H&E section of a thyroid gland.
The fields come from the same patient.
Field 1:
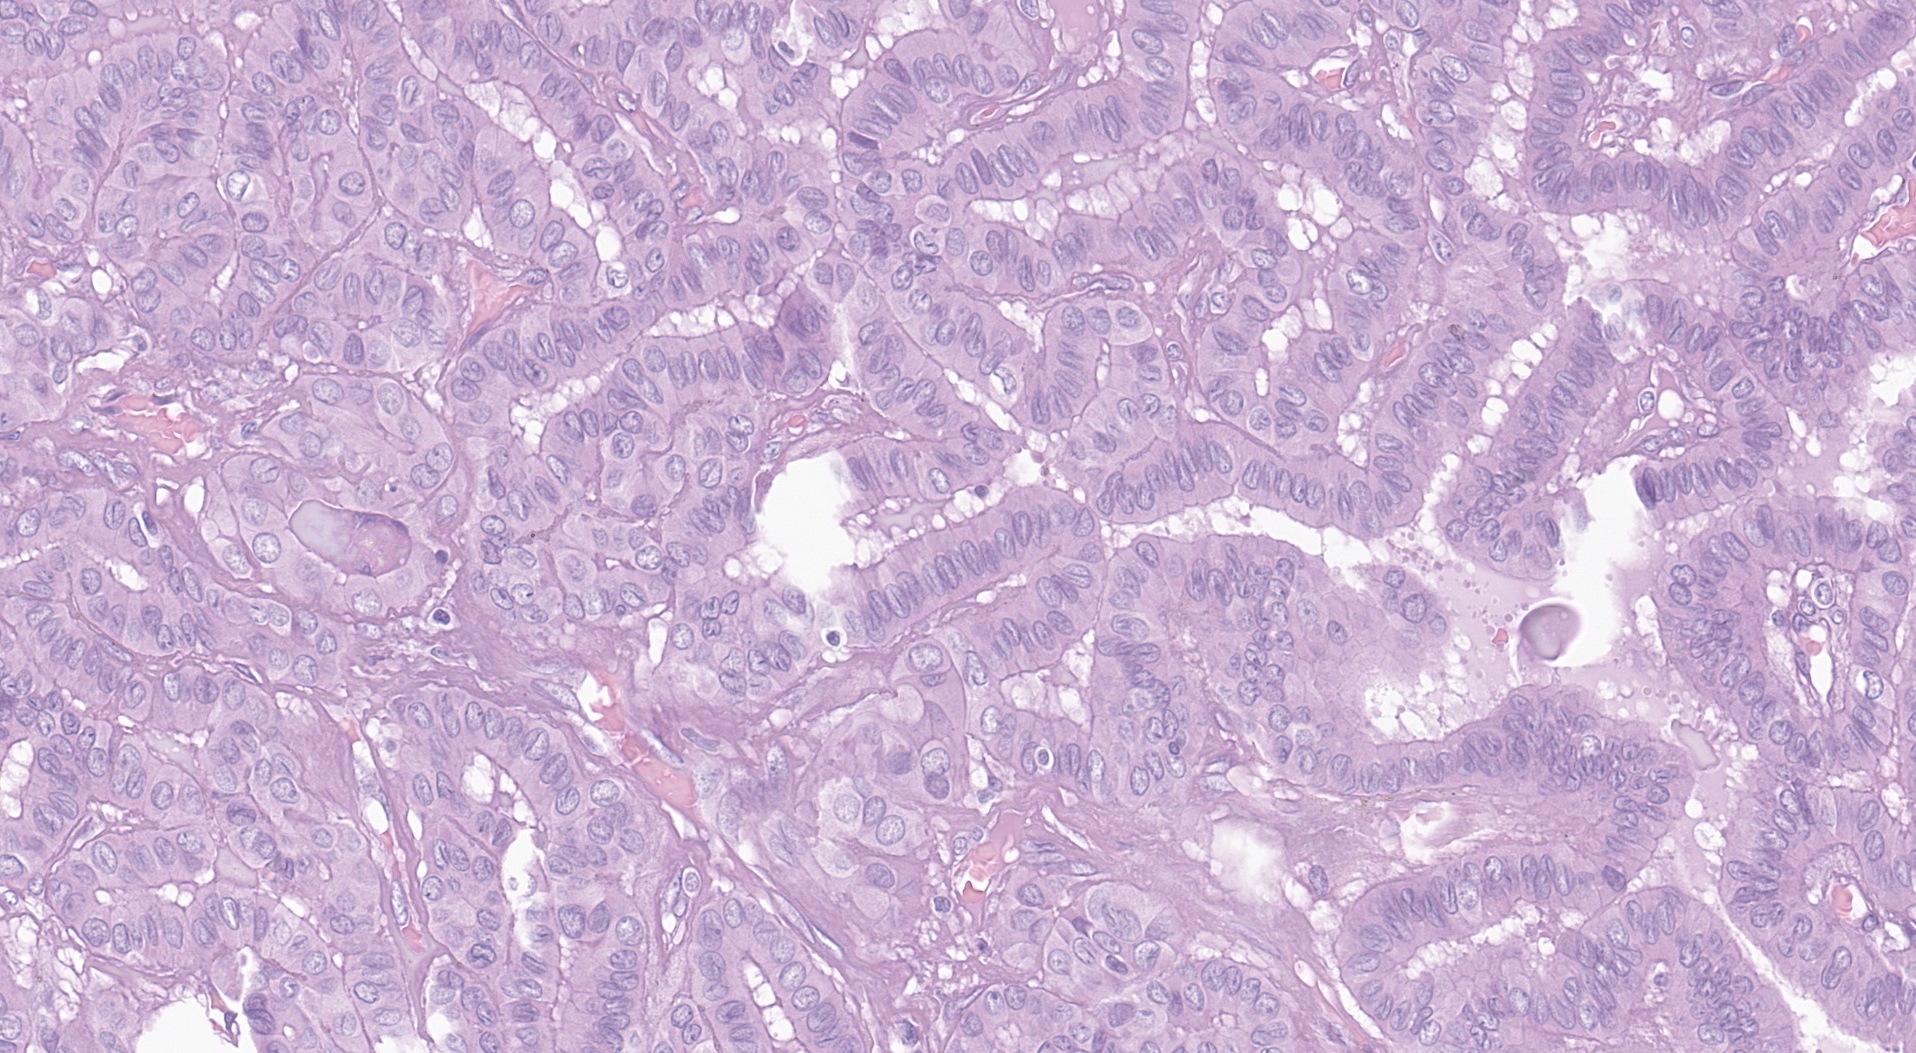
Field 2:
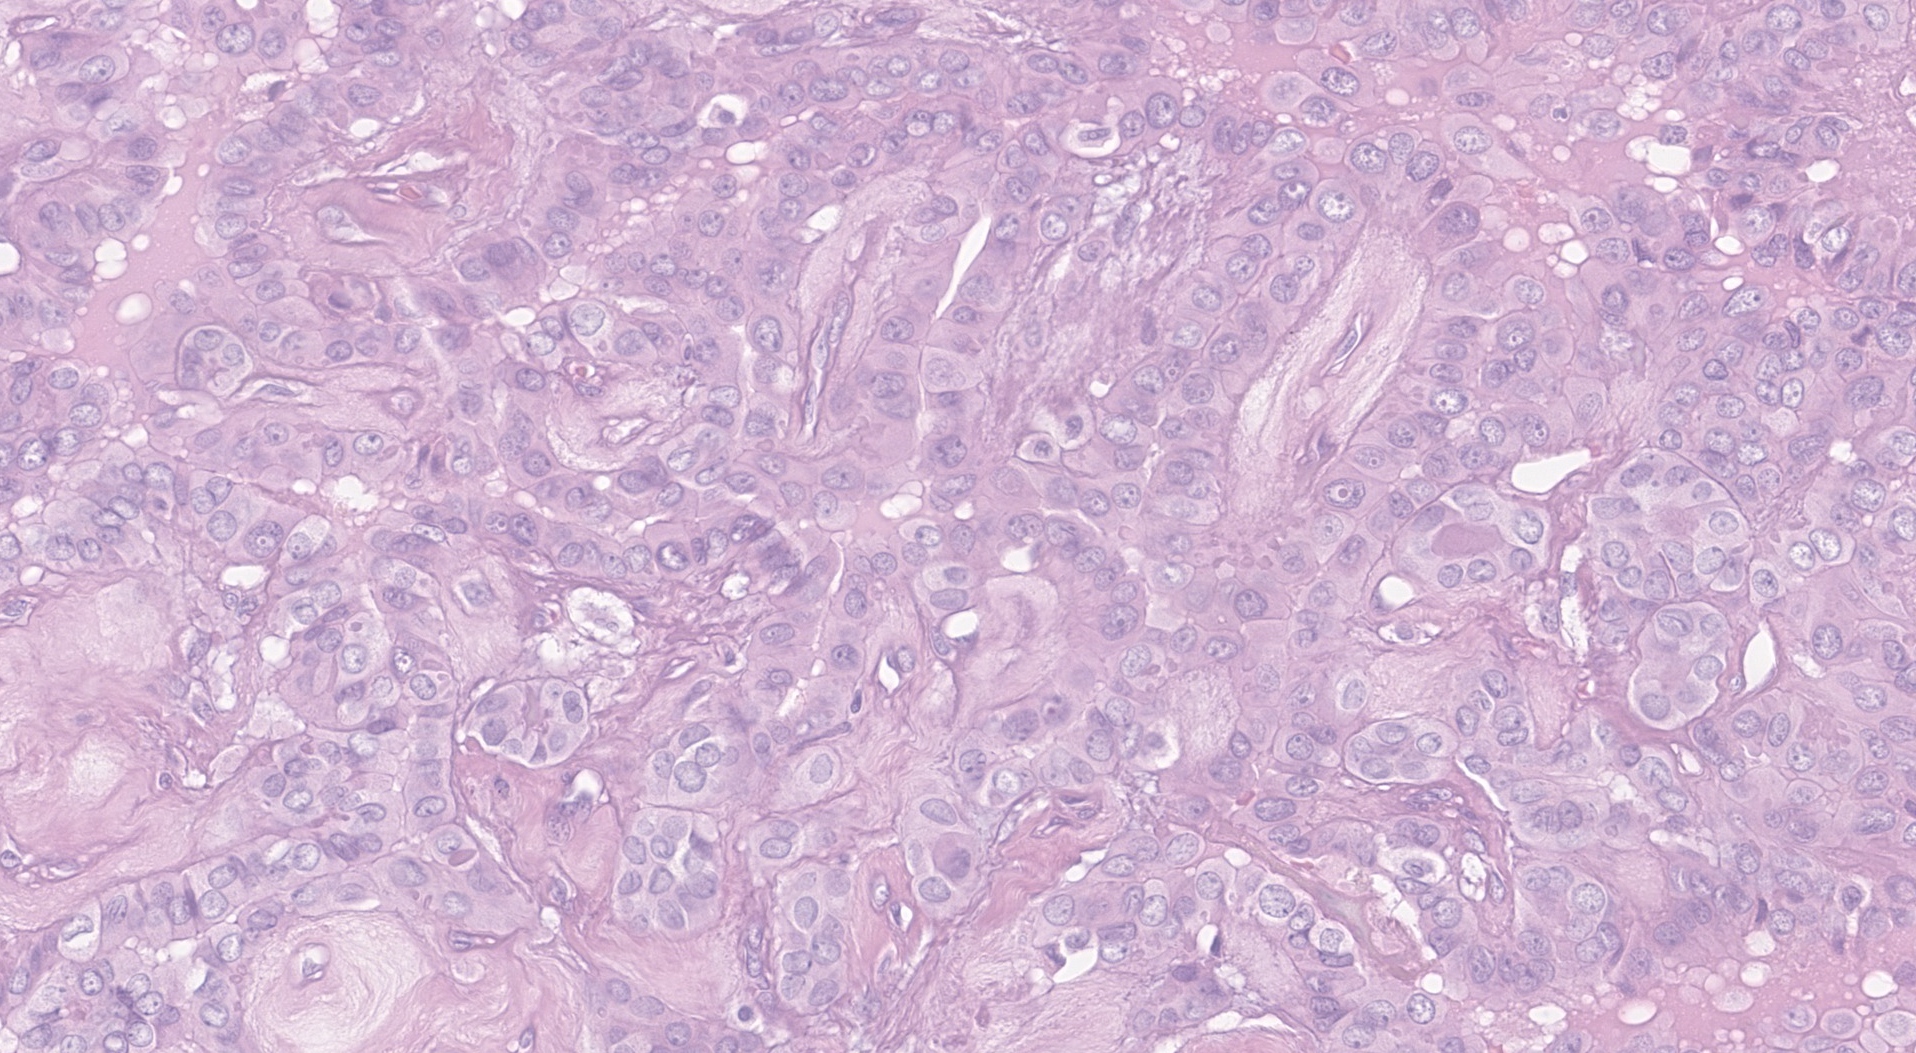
Microscopy: consistent with papillary carcinoma.